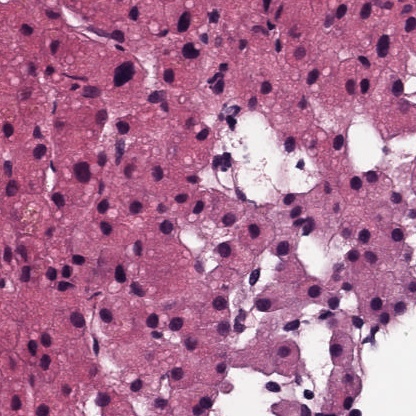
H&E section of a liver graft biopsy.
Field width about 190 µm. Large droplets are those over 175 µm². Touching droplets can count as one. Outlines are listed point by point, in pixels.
Fat droplets take up under 0.5% of the tissue in this field, only small droplets, 12 in all.